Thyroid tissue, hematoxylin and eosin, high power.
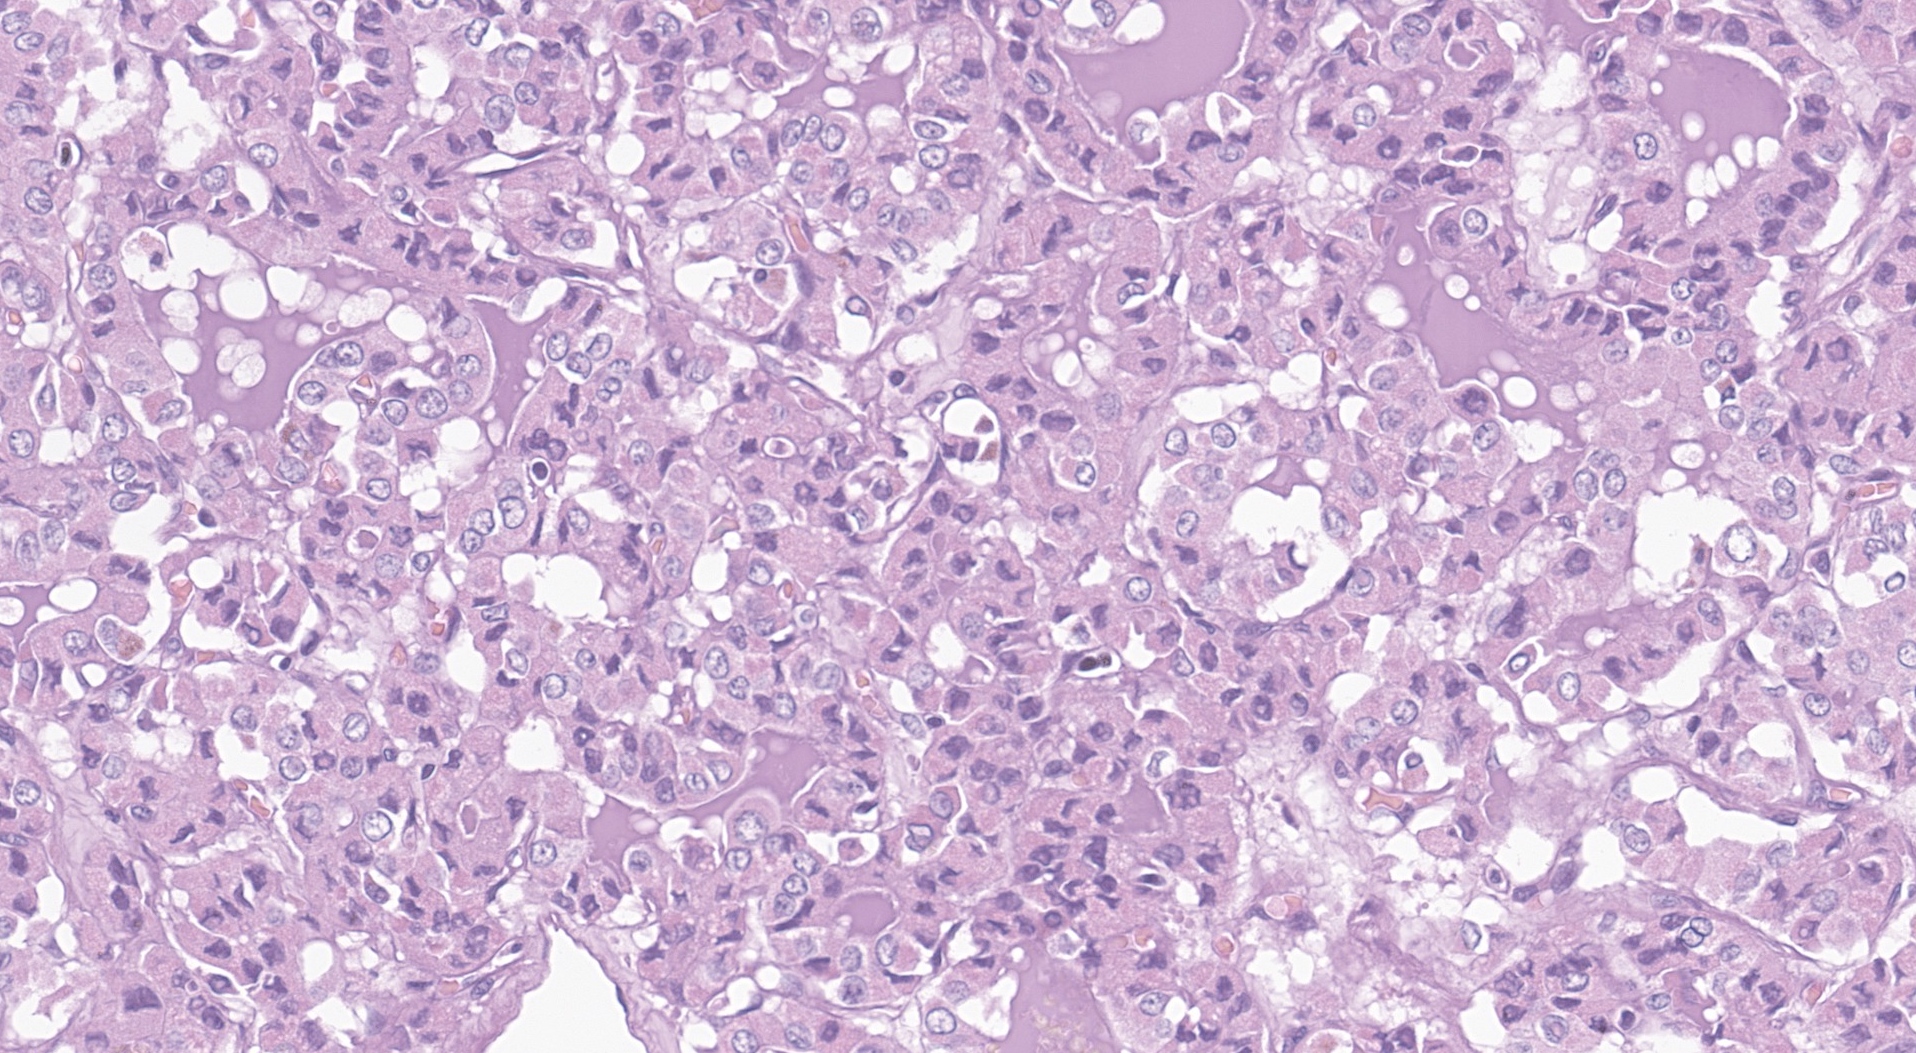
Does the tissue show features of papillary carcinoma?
Yes. The findings are consistent with papillary carcinoma of the thyroid.